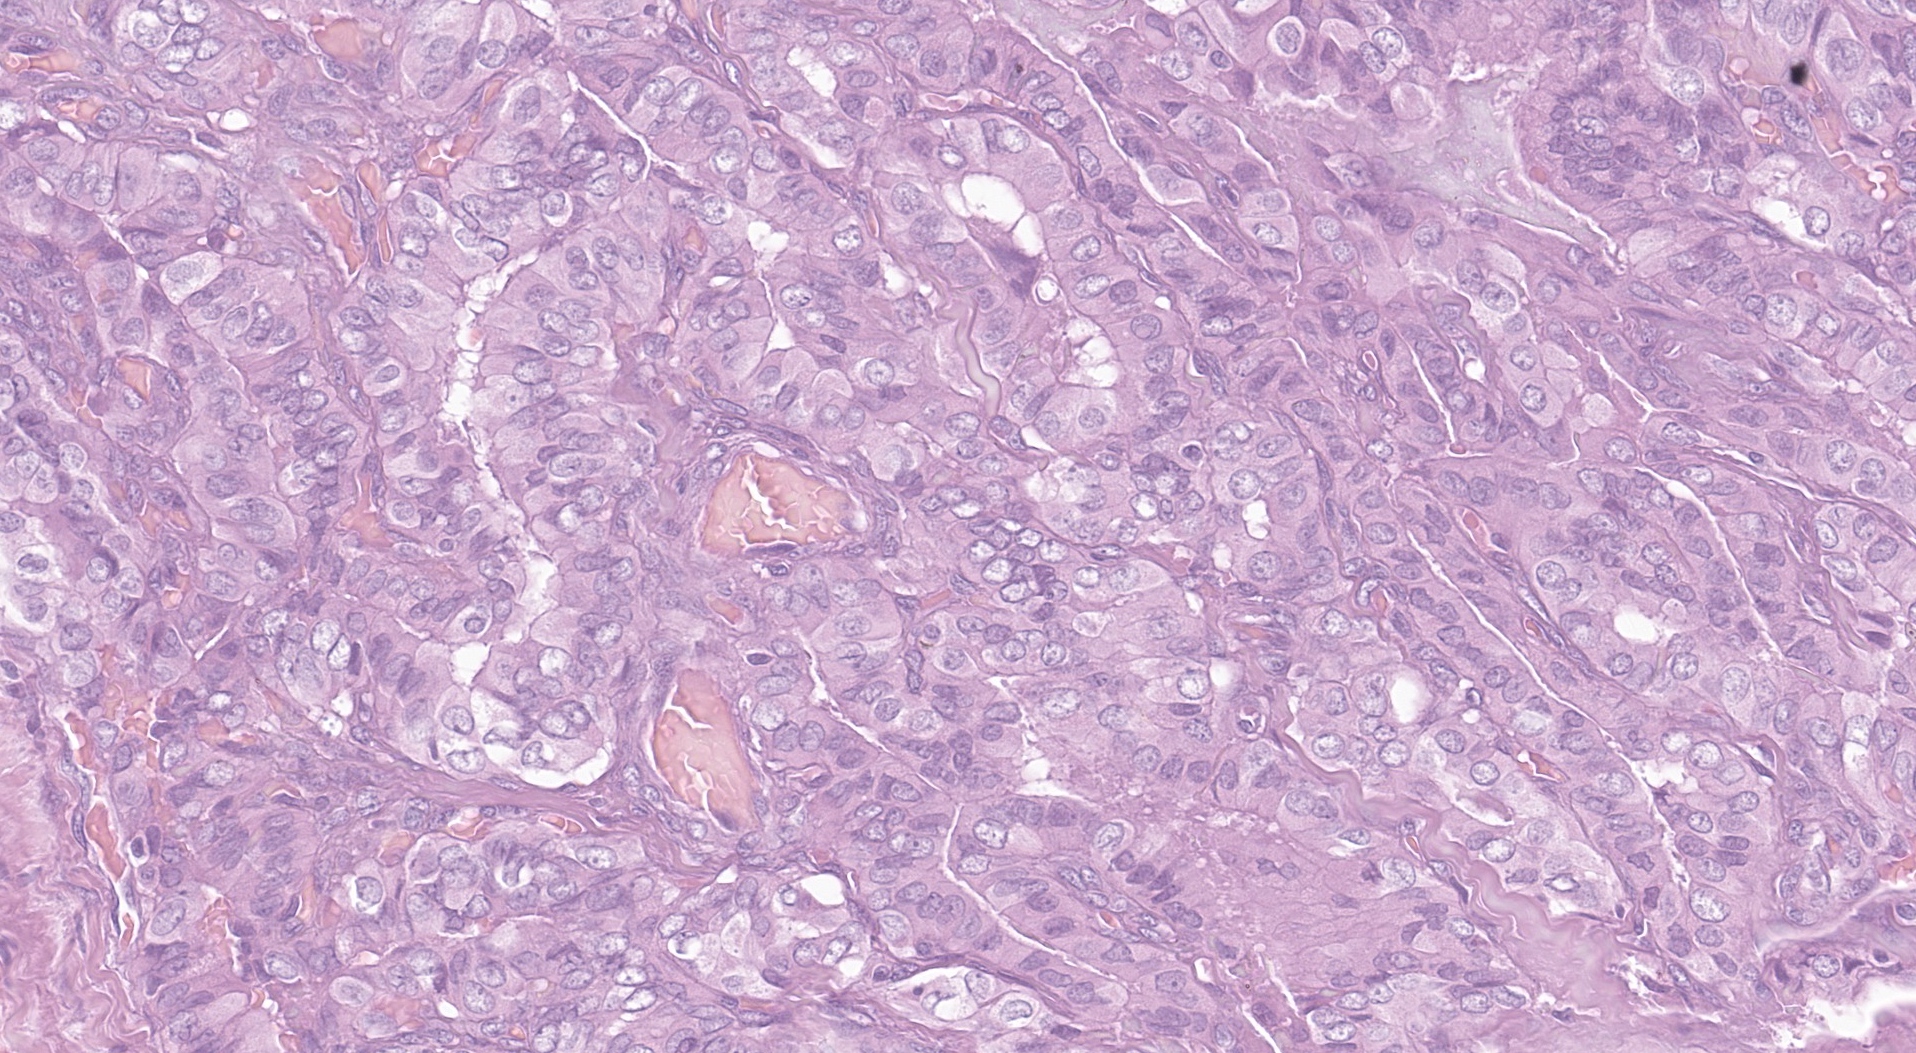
Histology of the thyroid, H&E, 40x.
Impression: features of papillary thyroid carcinoma (PTC).